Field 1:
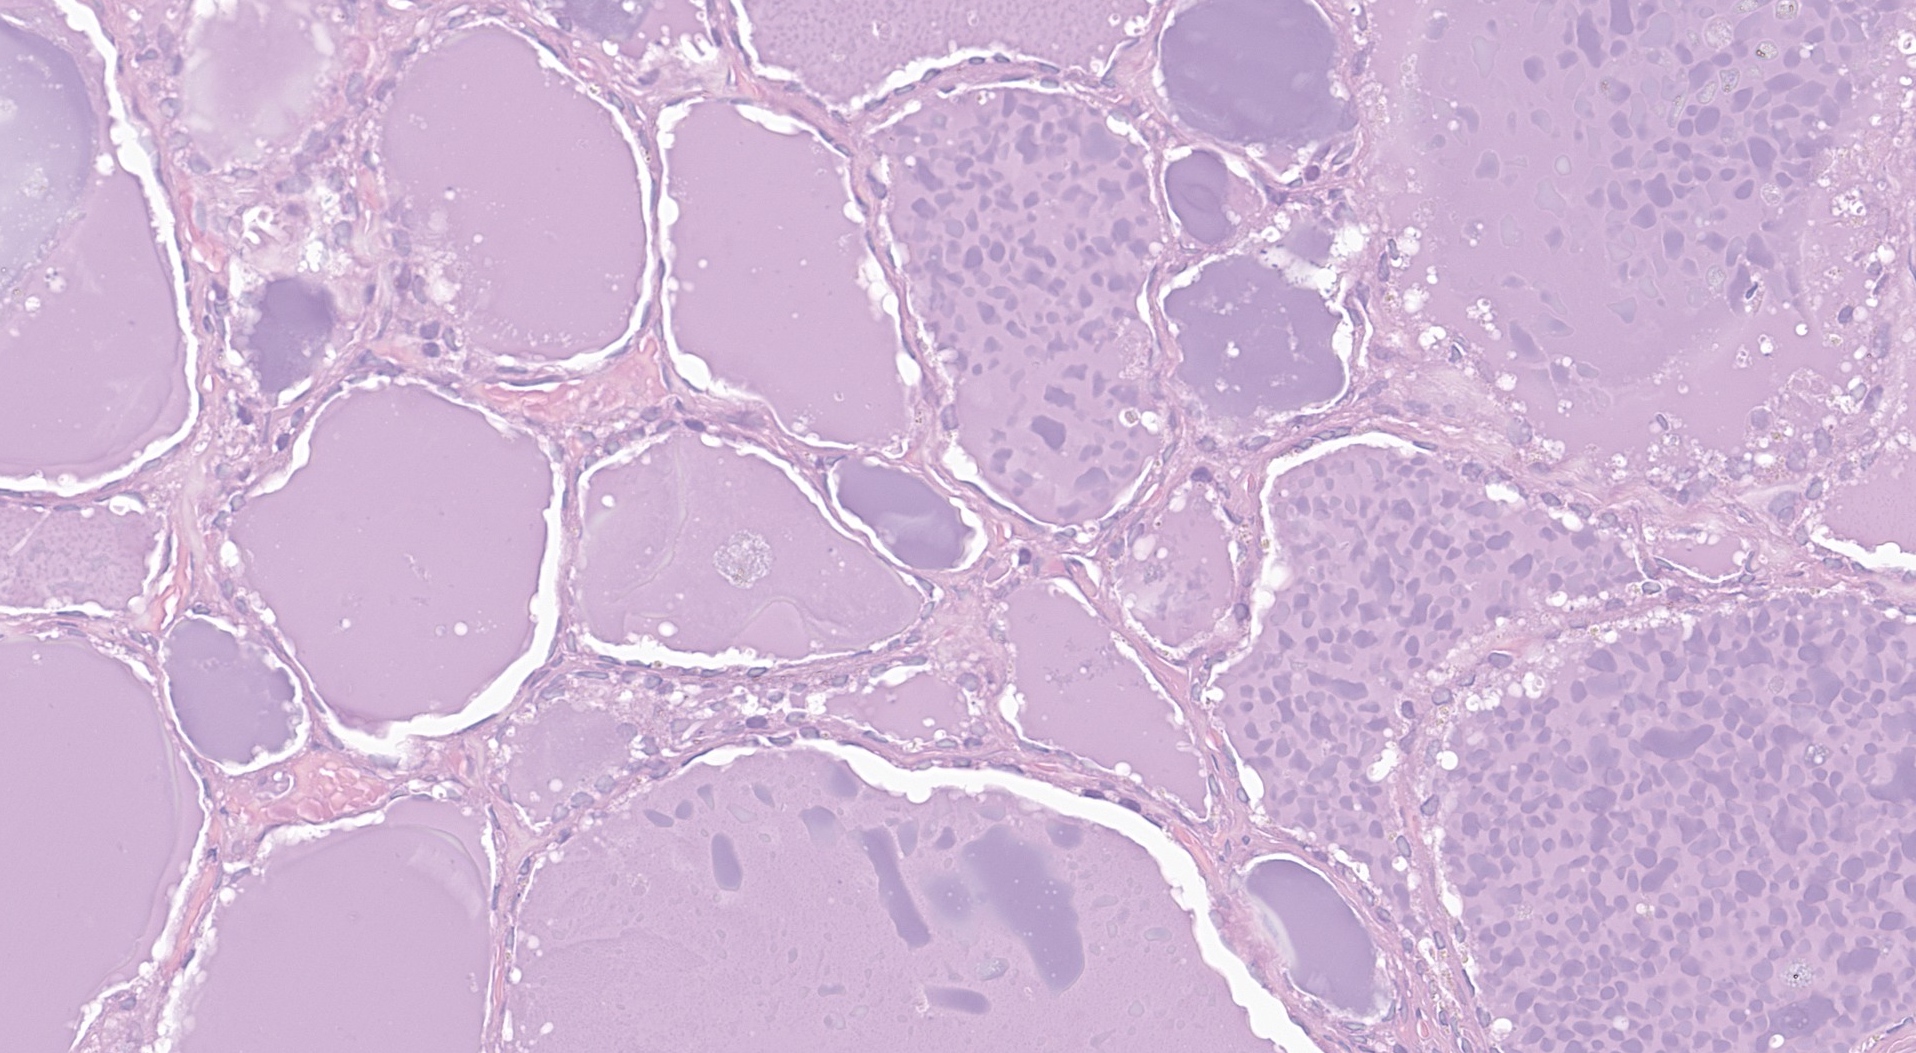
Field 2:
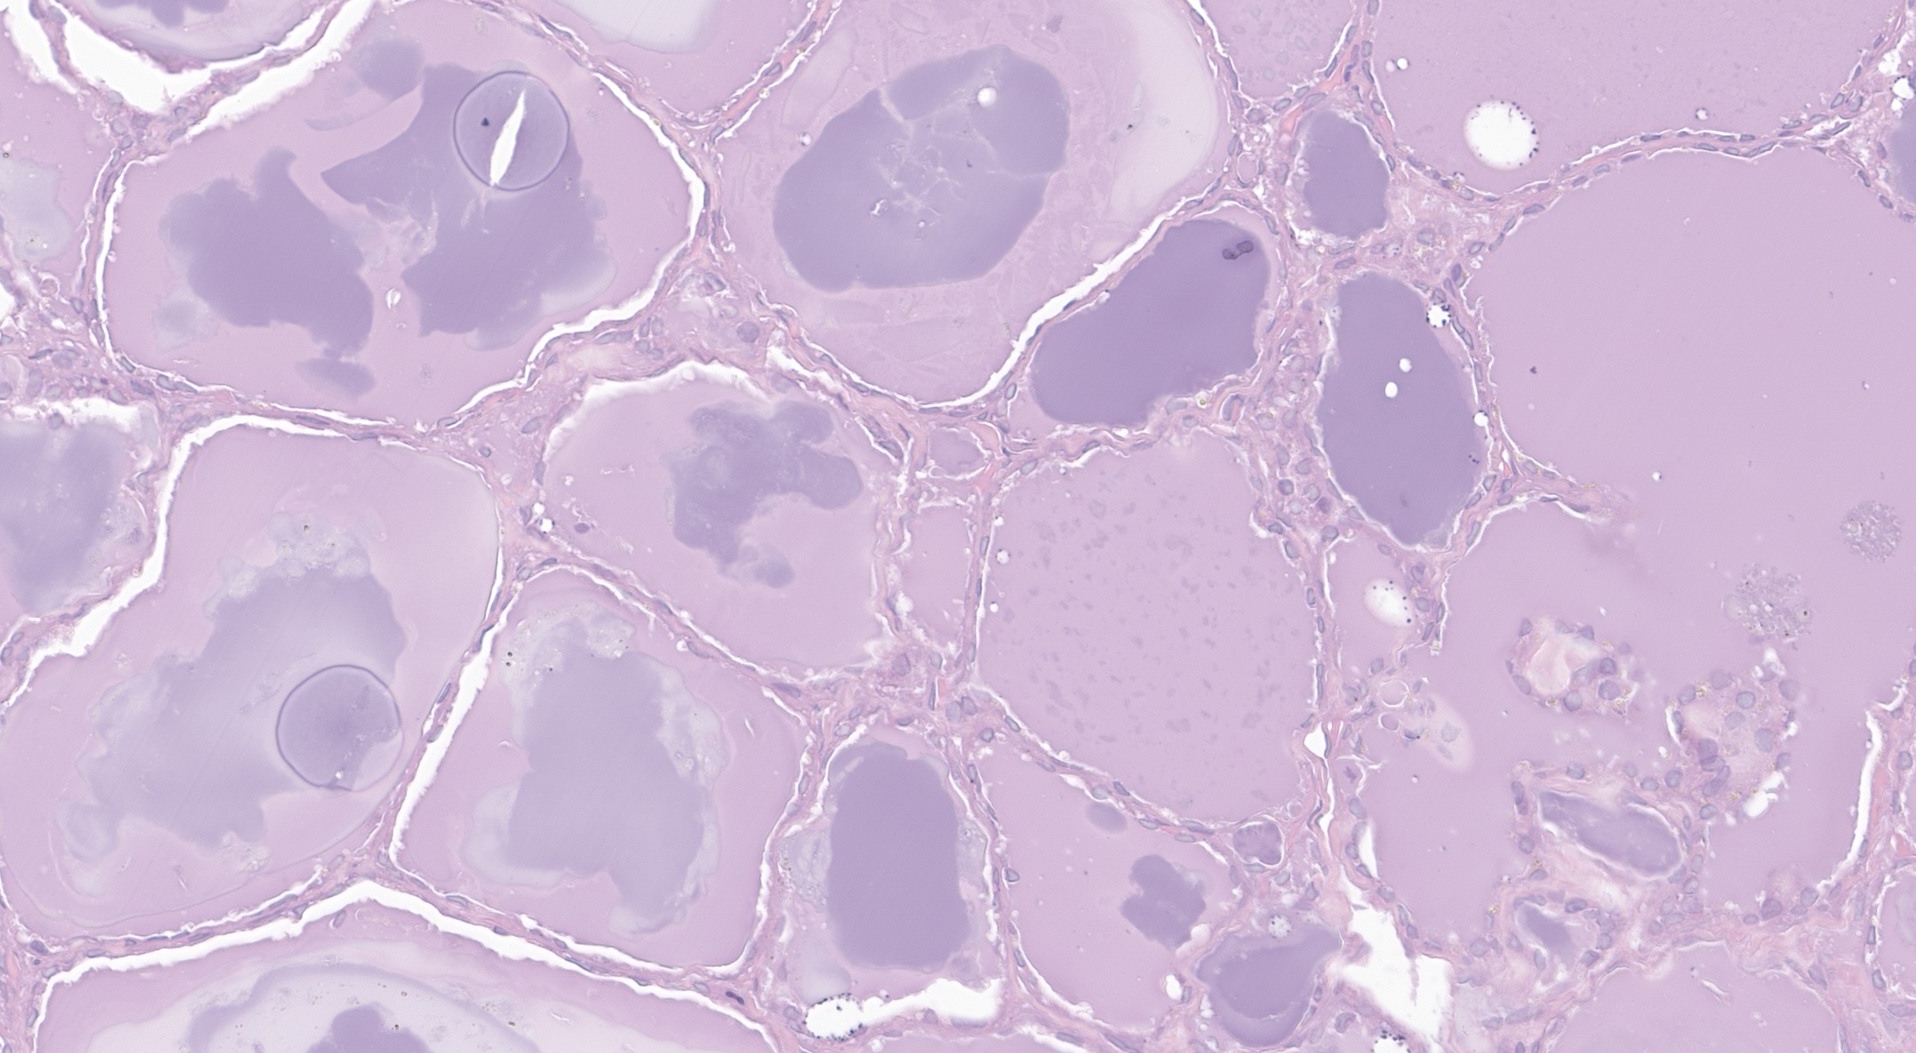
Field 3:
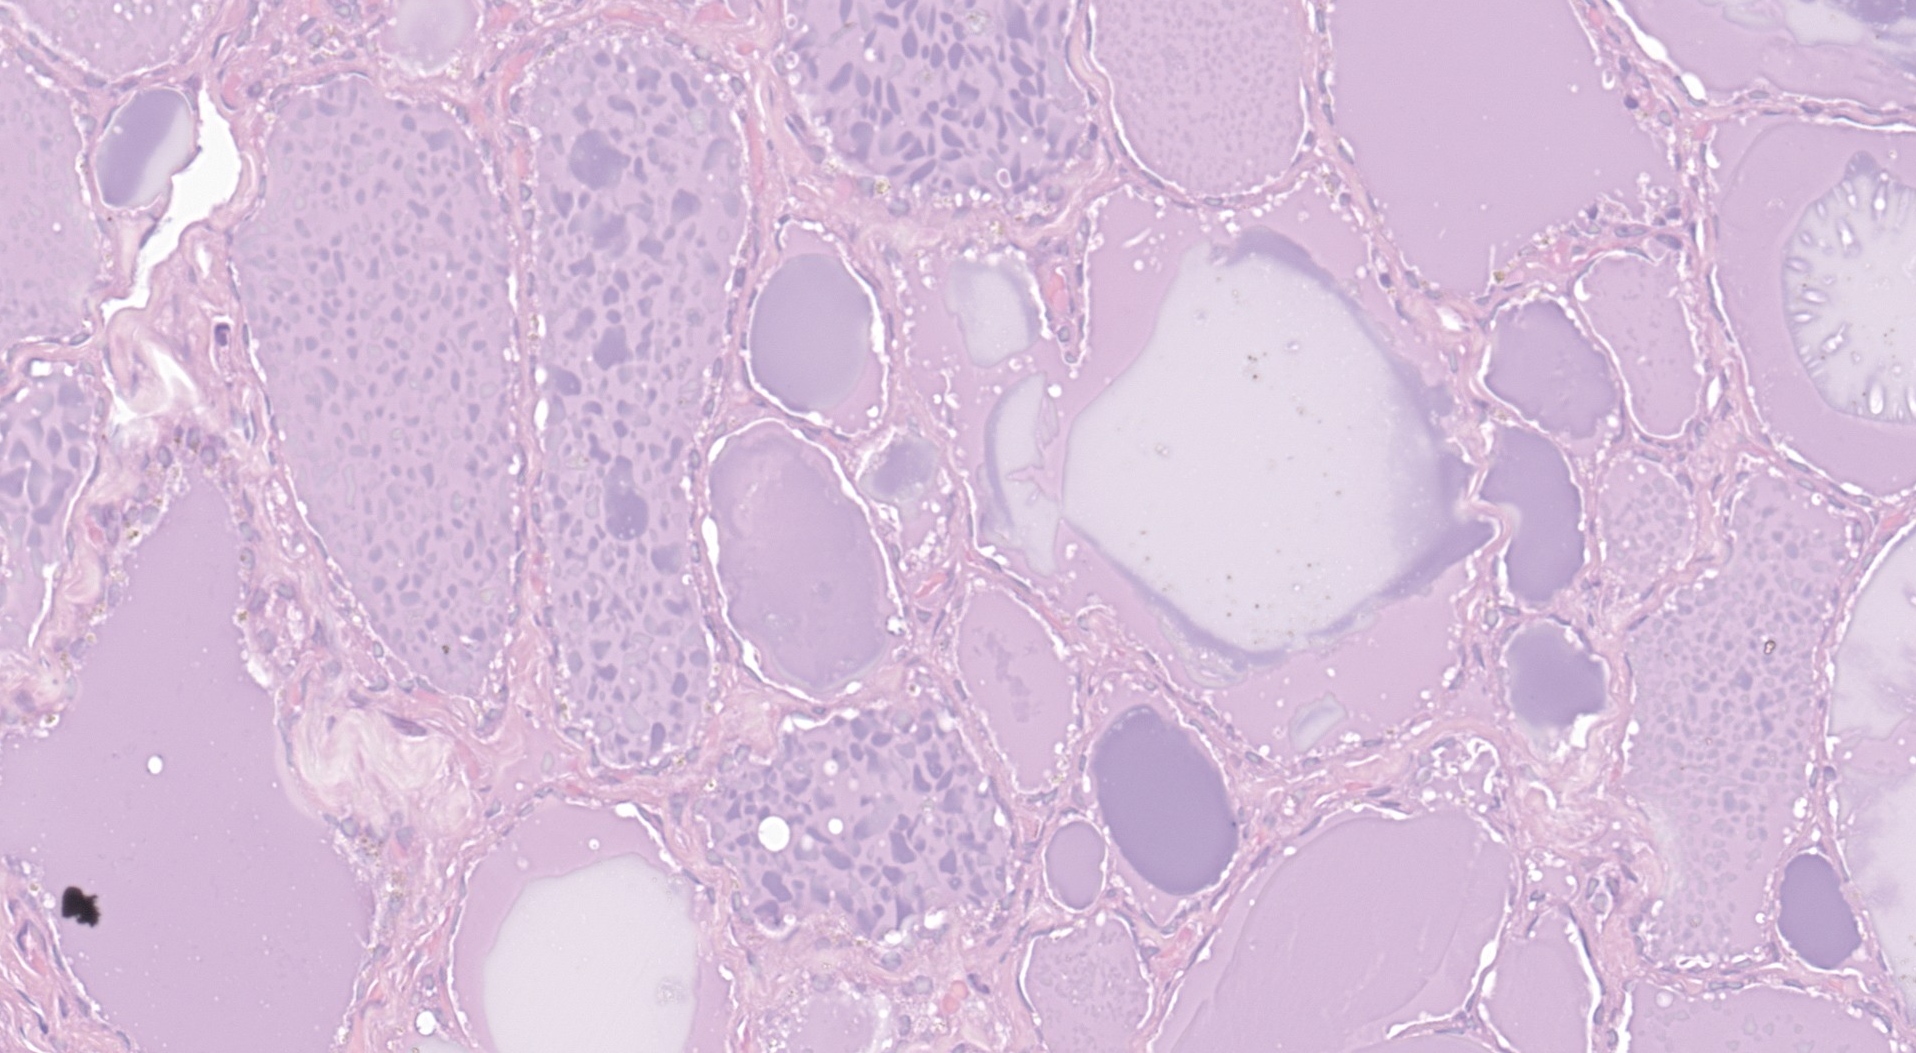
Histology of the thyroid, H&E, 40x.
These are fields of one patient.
Field 1: thyroid tissue without features of papillary carcinoma.
Field 2: thyroid tissue without features of papillary carcinoma.
Field 3: thyroid tissue without features of papillary carcinoma.